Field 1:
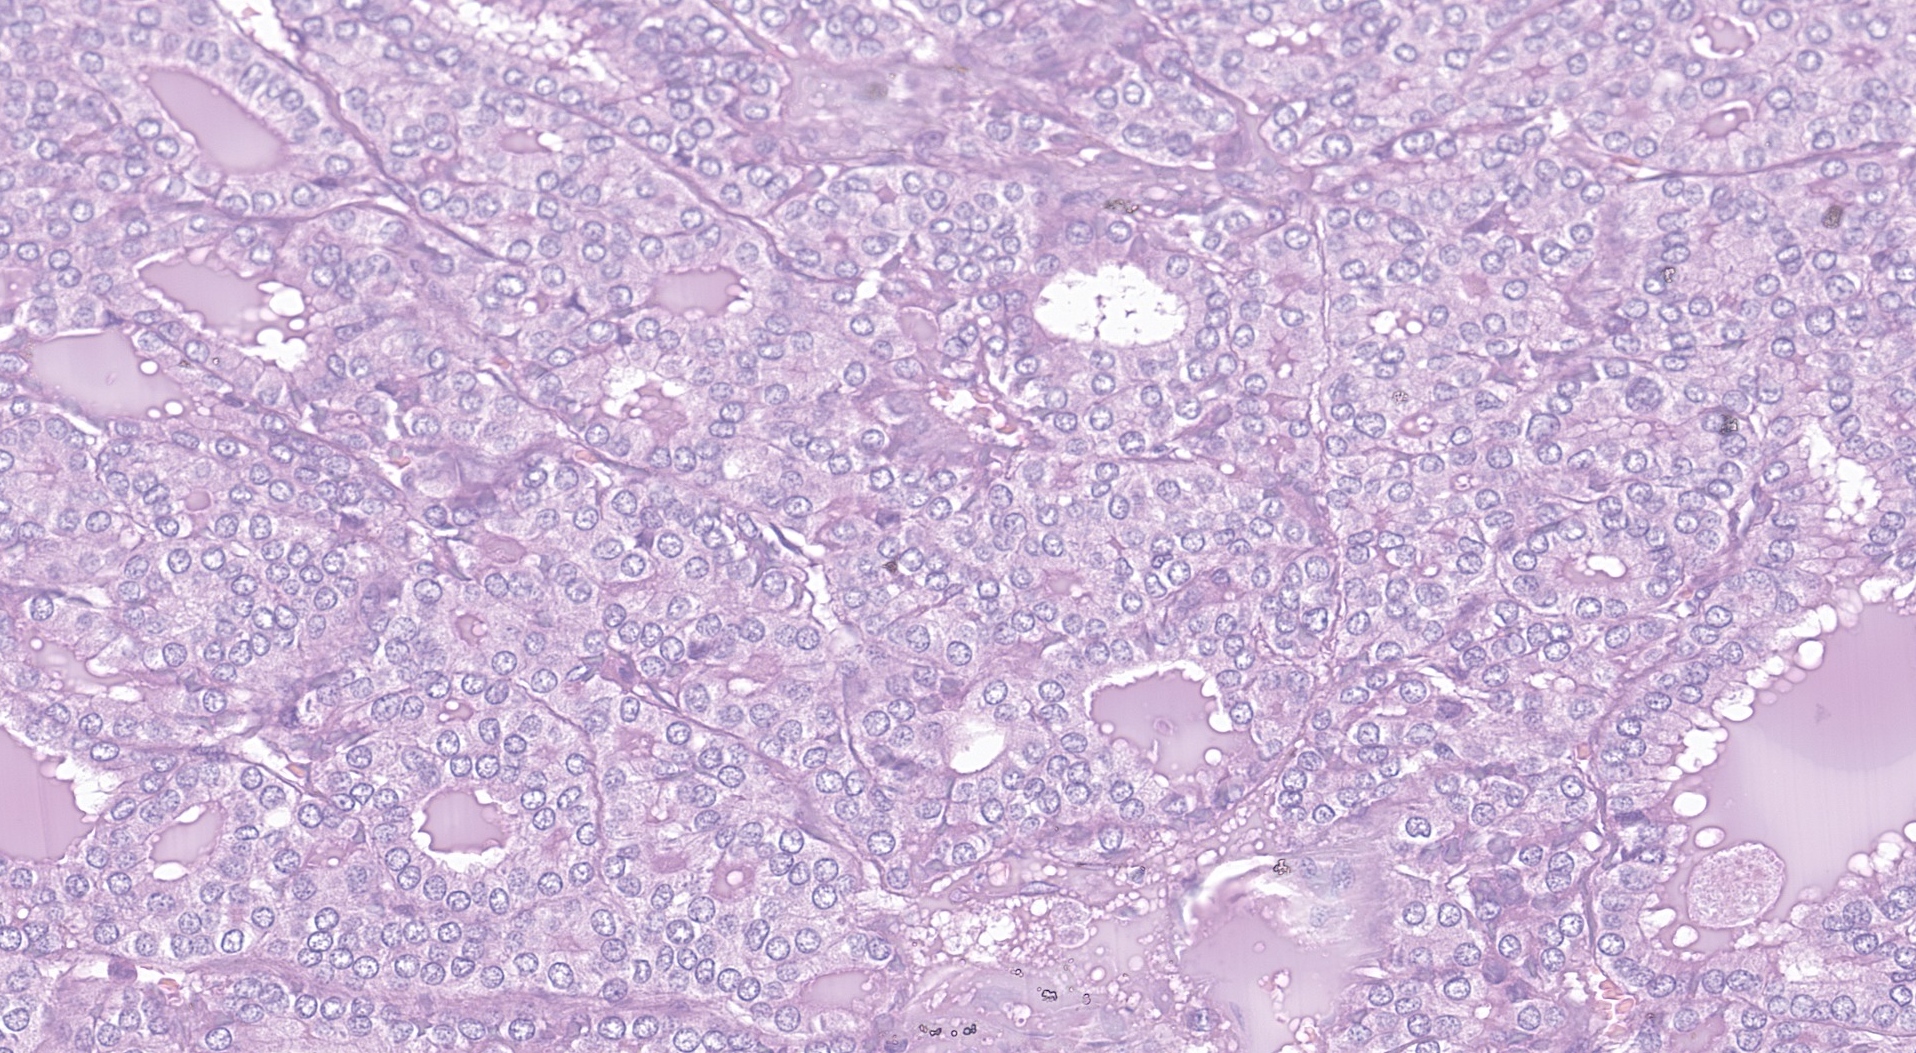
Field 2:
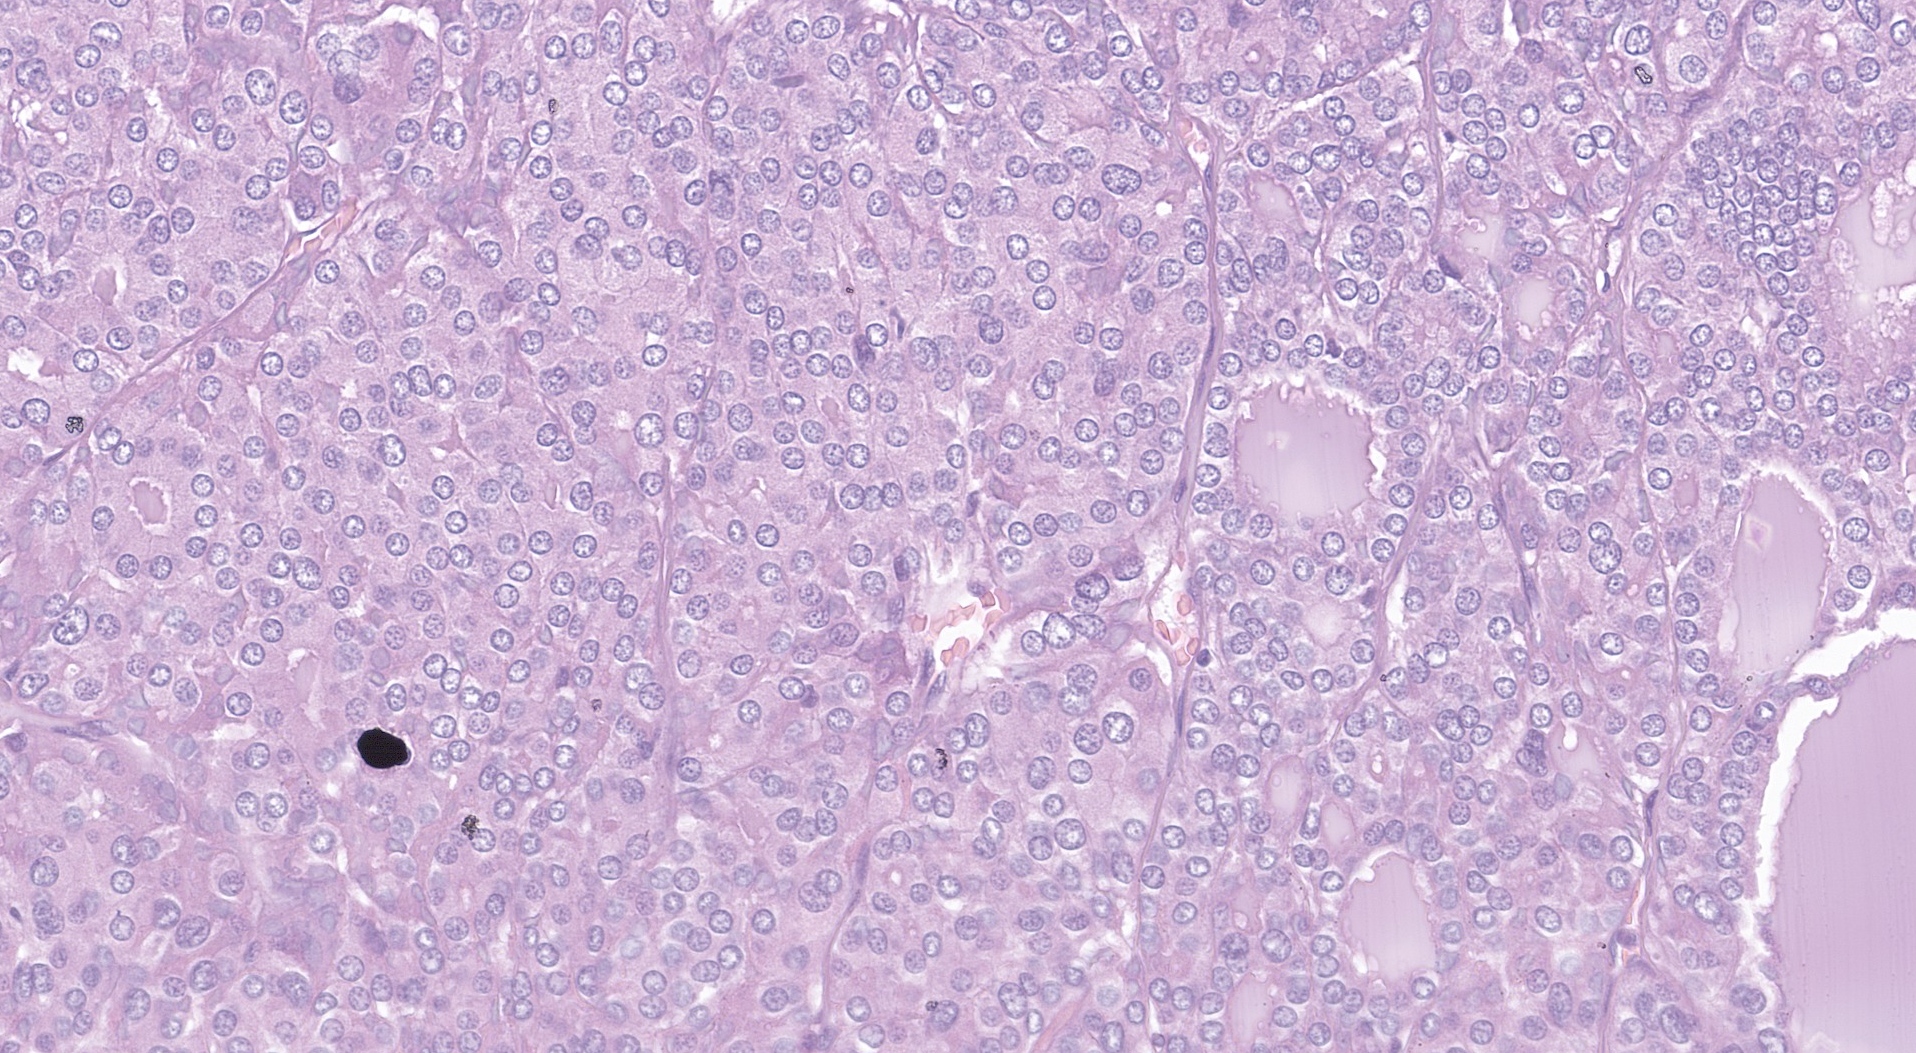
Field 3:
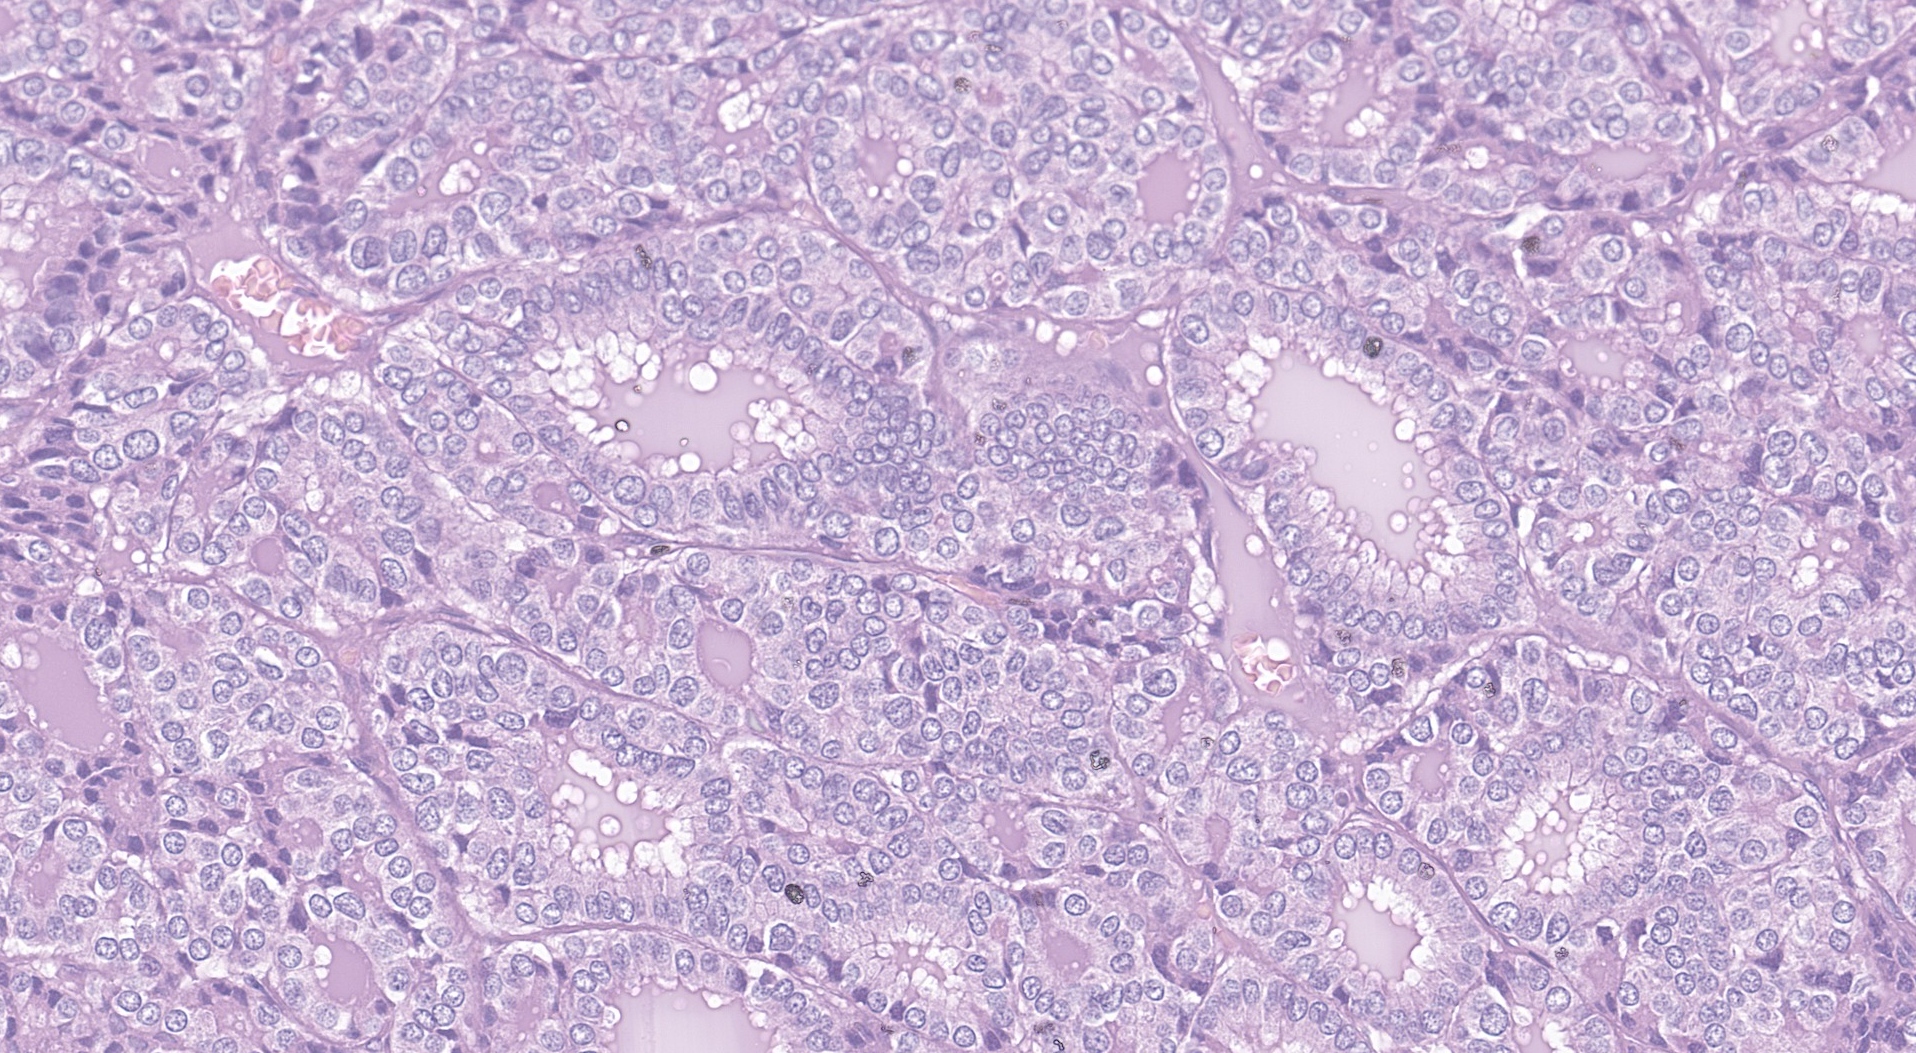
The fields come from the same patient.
Histology of the thyroid, H&E, 40x.
Field 1: consistent with papillary carcinoma.
Field 2: consistent with papillary carcinoma.
Field 3: consistent with papillary carcinoma.